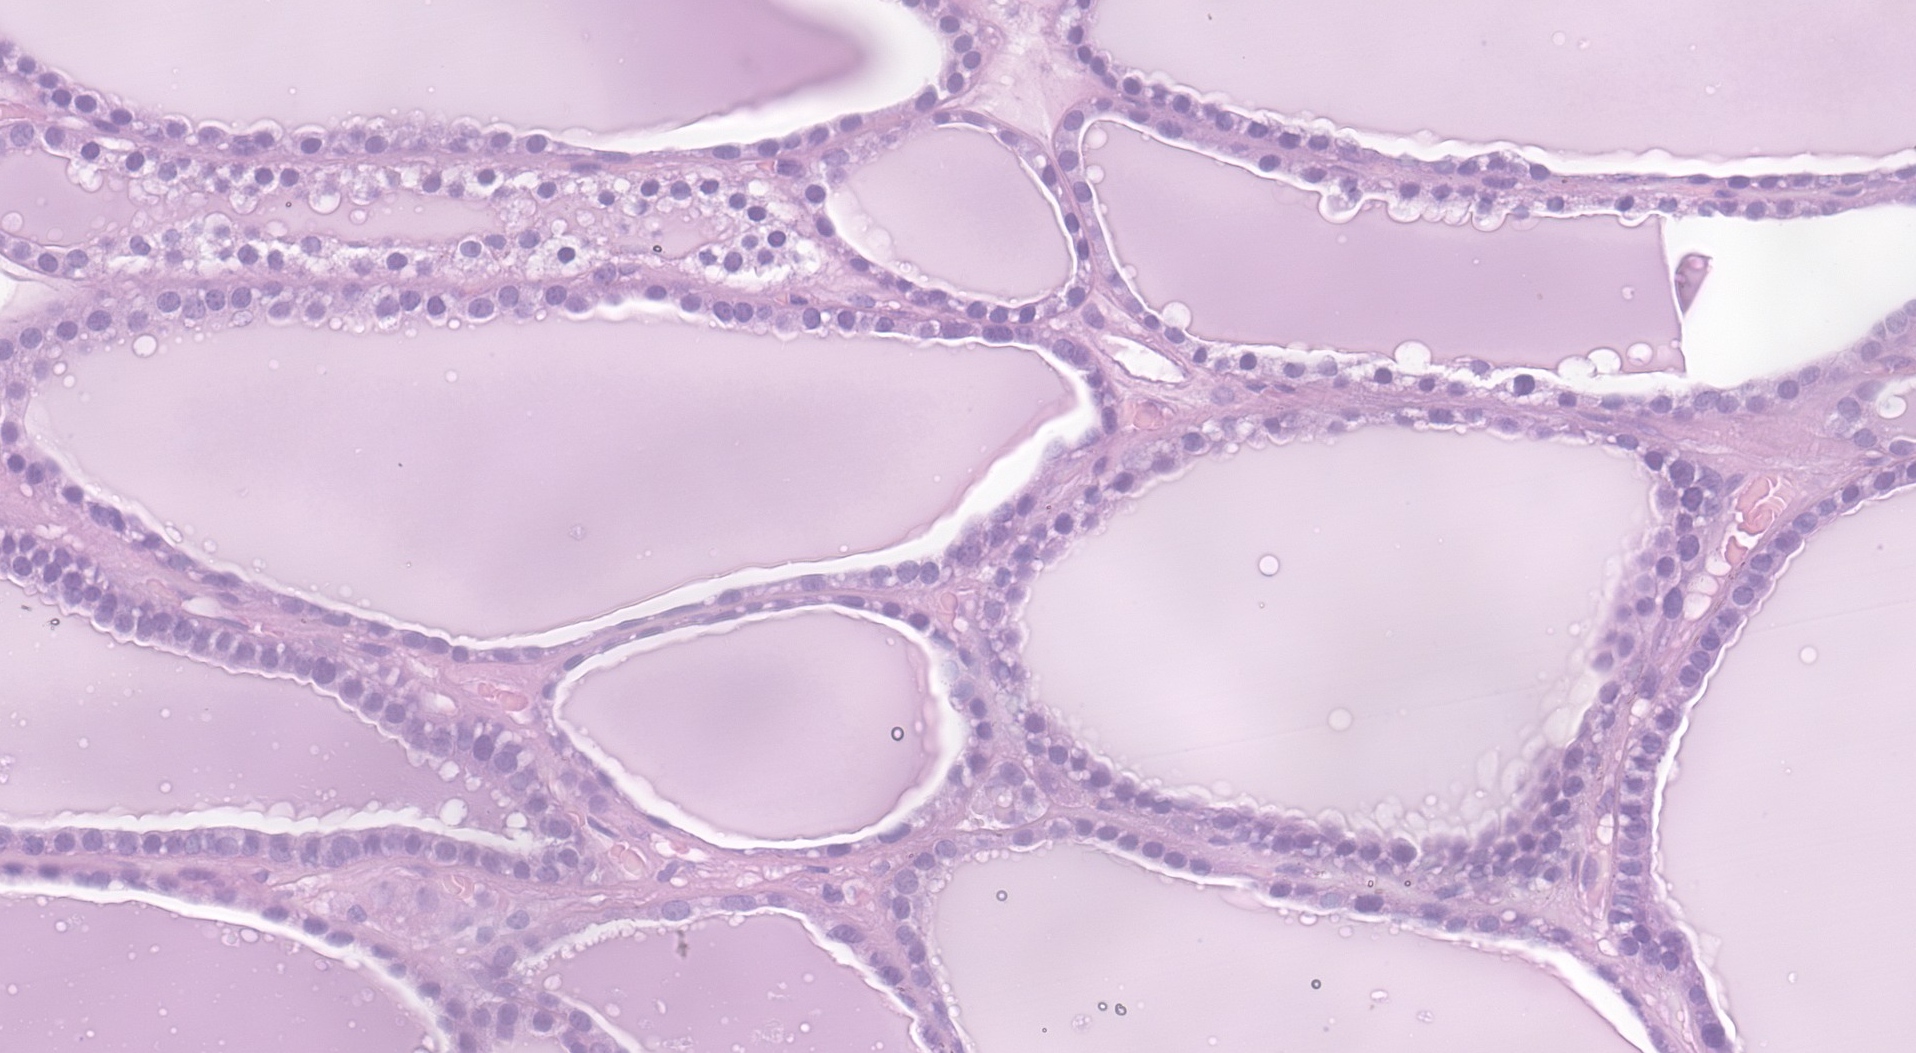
Thyroid, H&E.
Findings: no sign of papillary carcinoma.